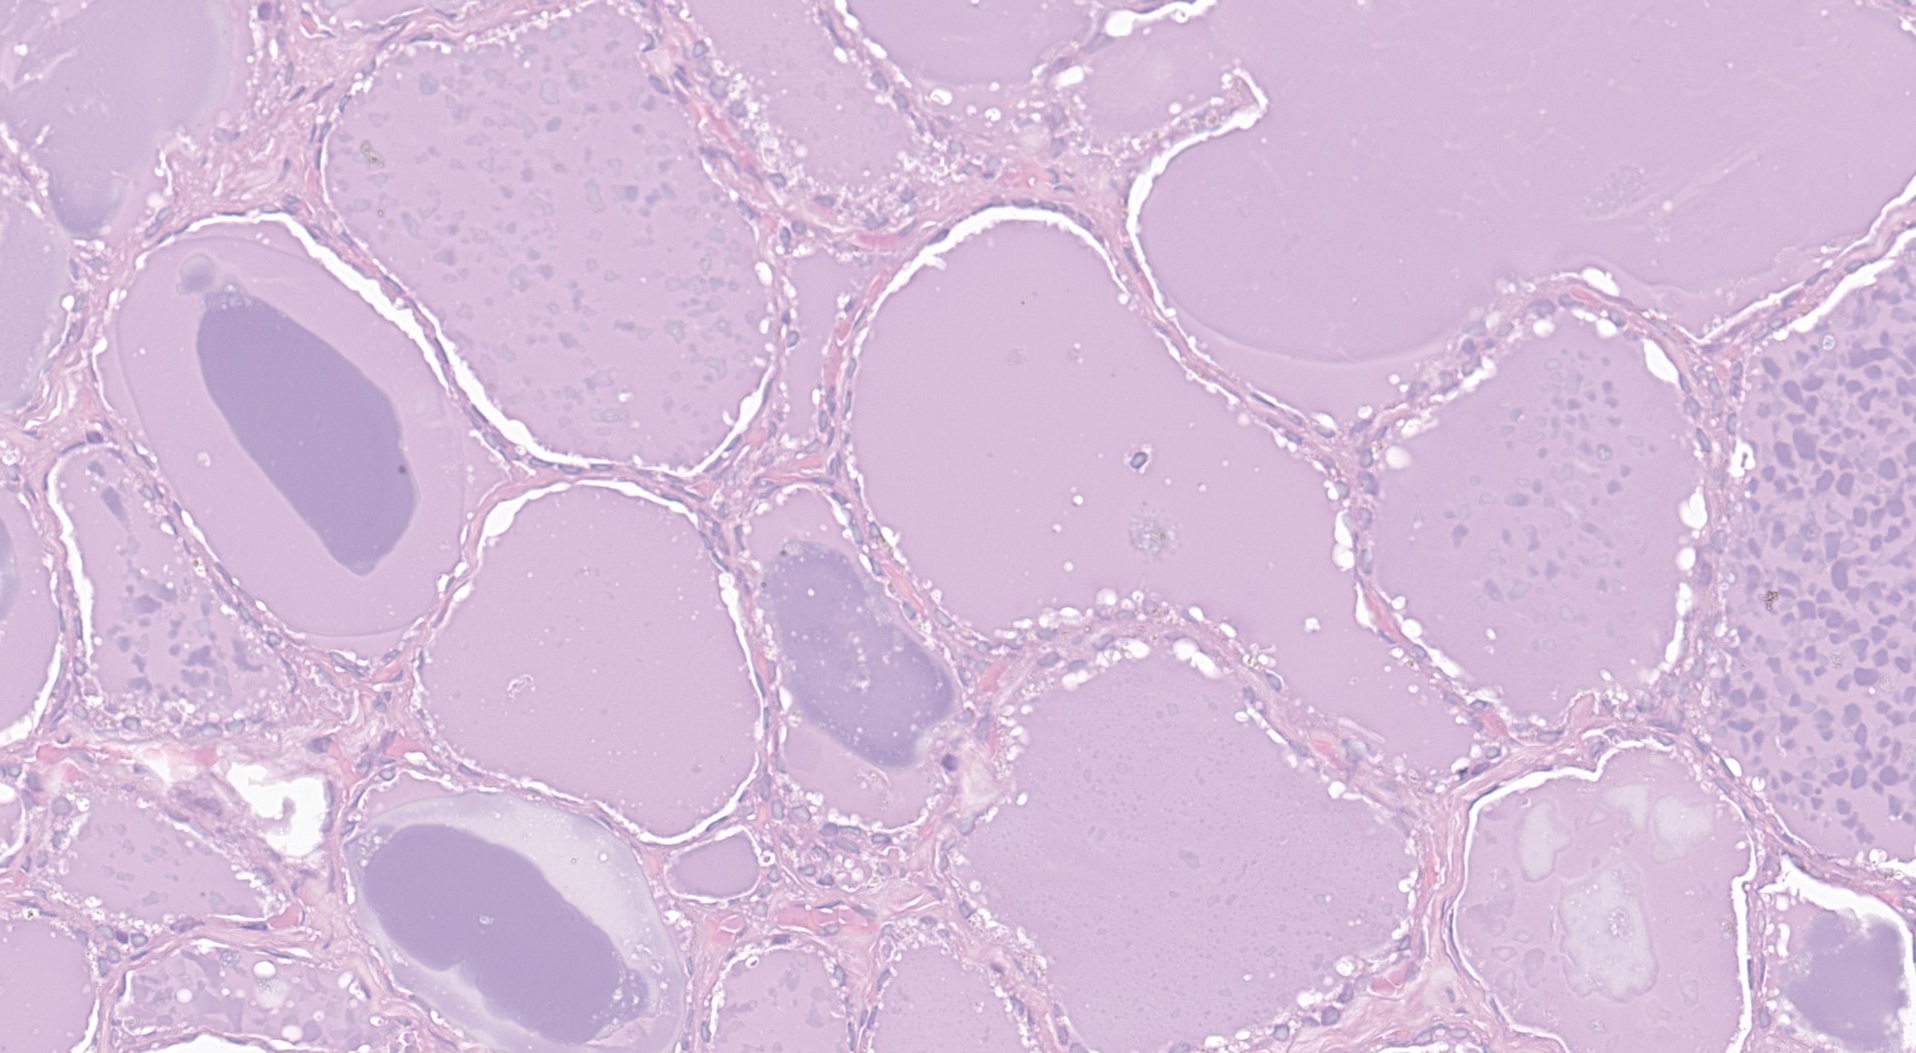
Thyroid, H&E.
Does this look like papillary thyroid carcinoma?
No. Features of papillary thyroid carcinoma are not seen.